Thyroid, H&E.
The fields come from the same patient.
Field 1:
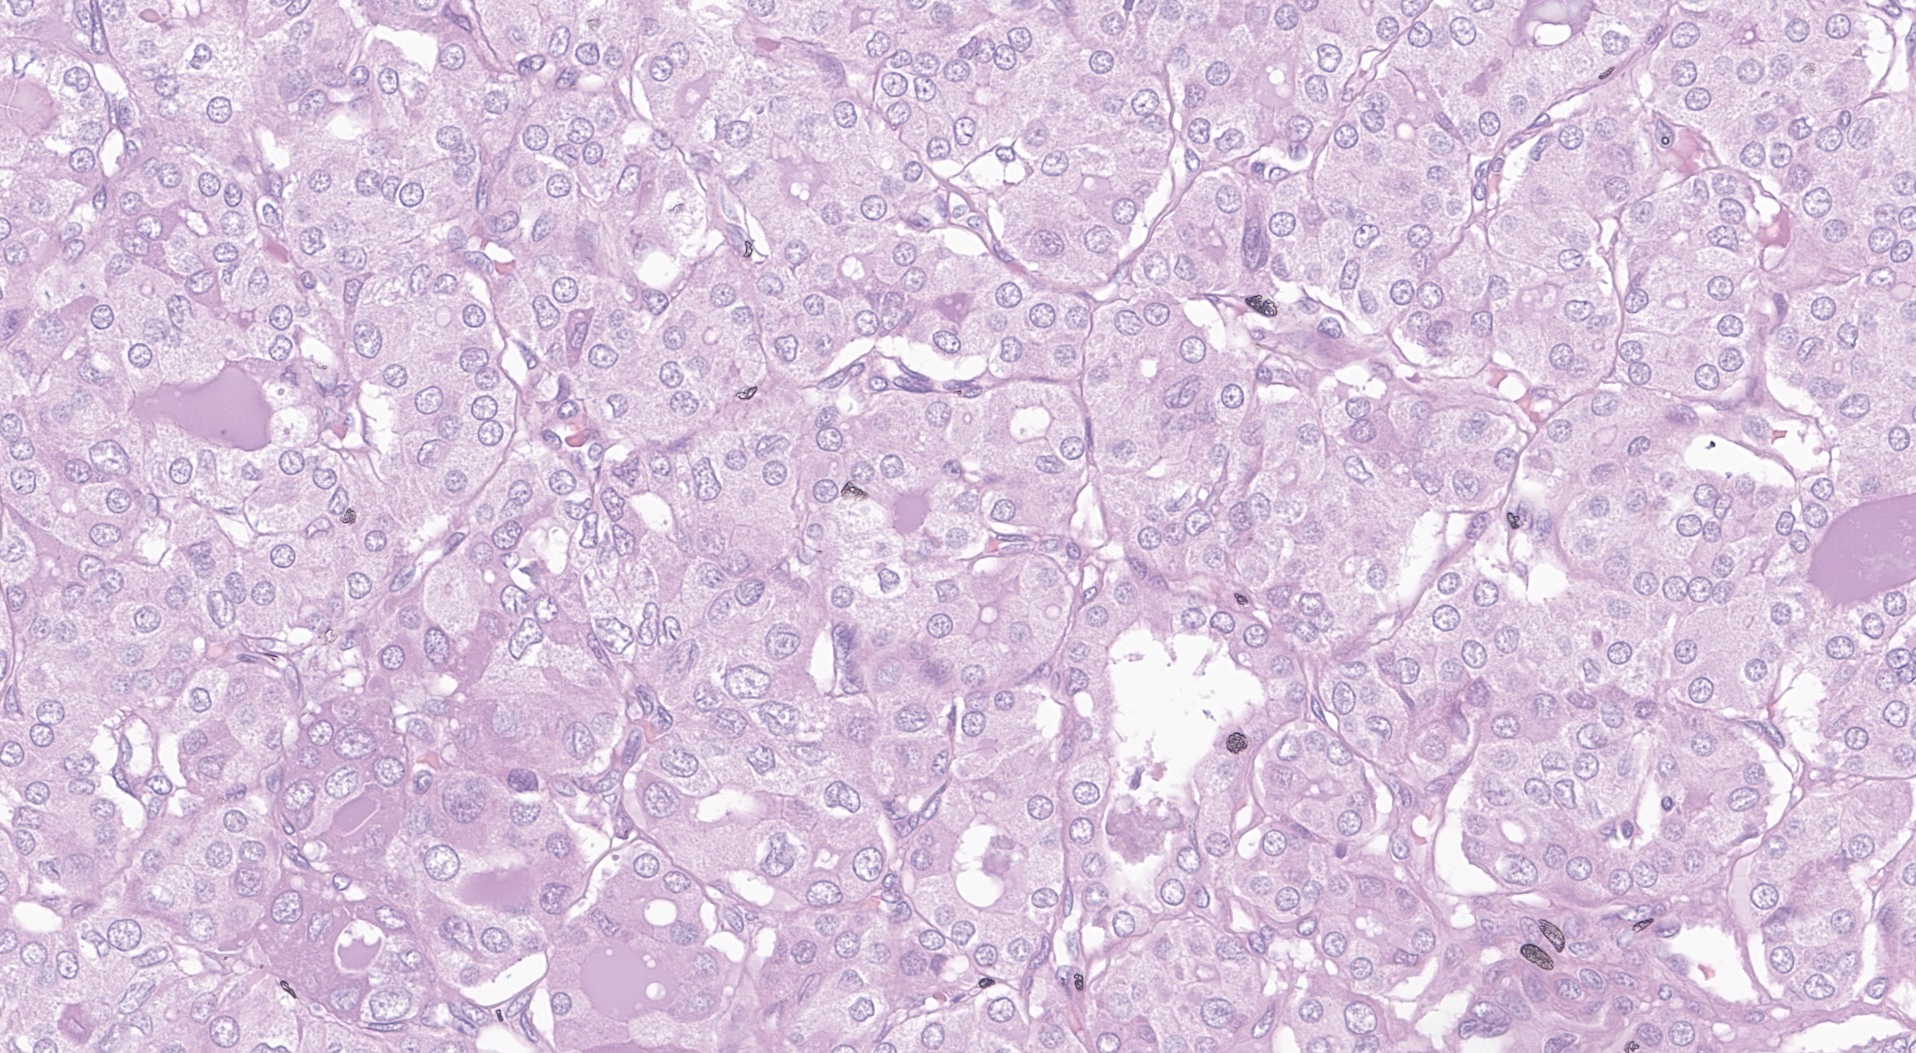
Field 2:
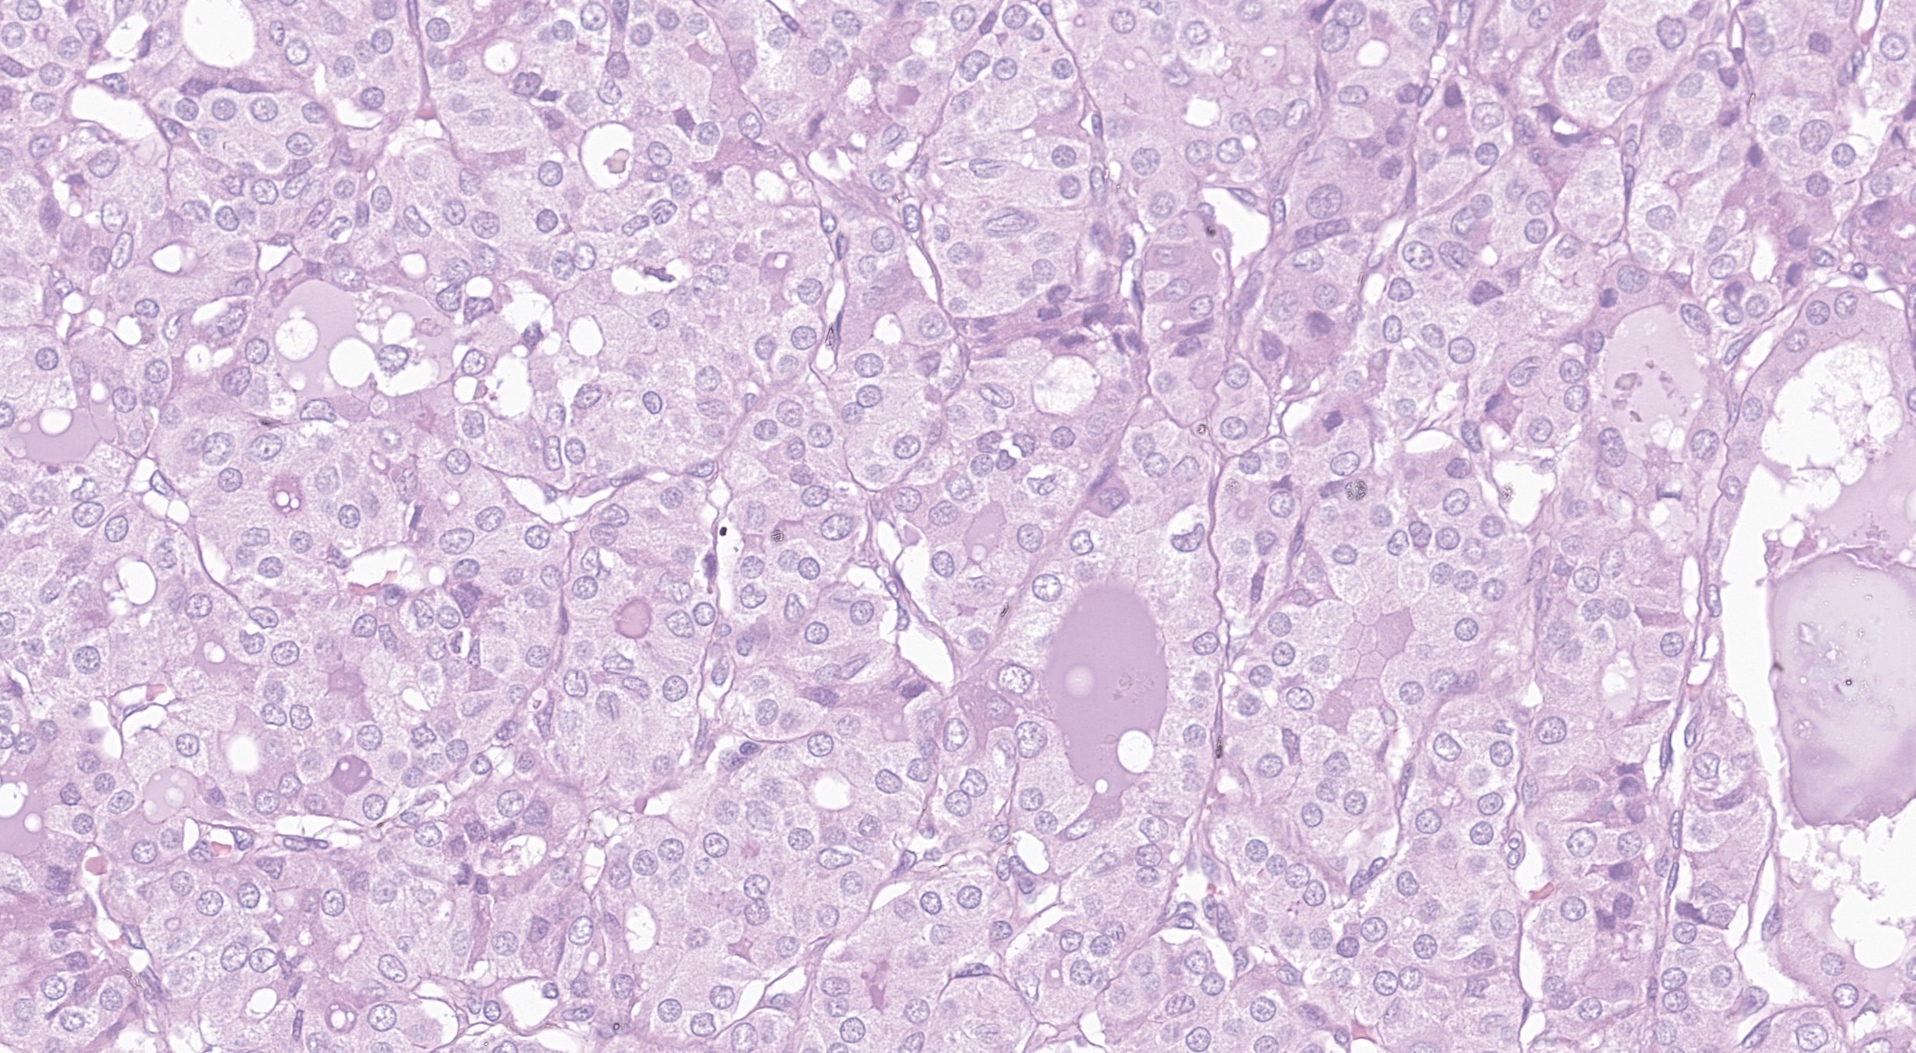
Microscopy: features of papillary thyroid carcinoma.